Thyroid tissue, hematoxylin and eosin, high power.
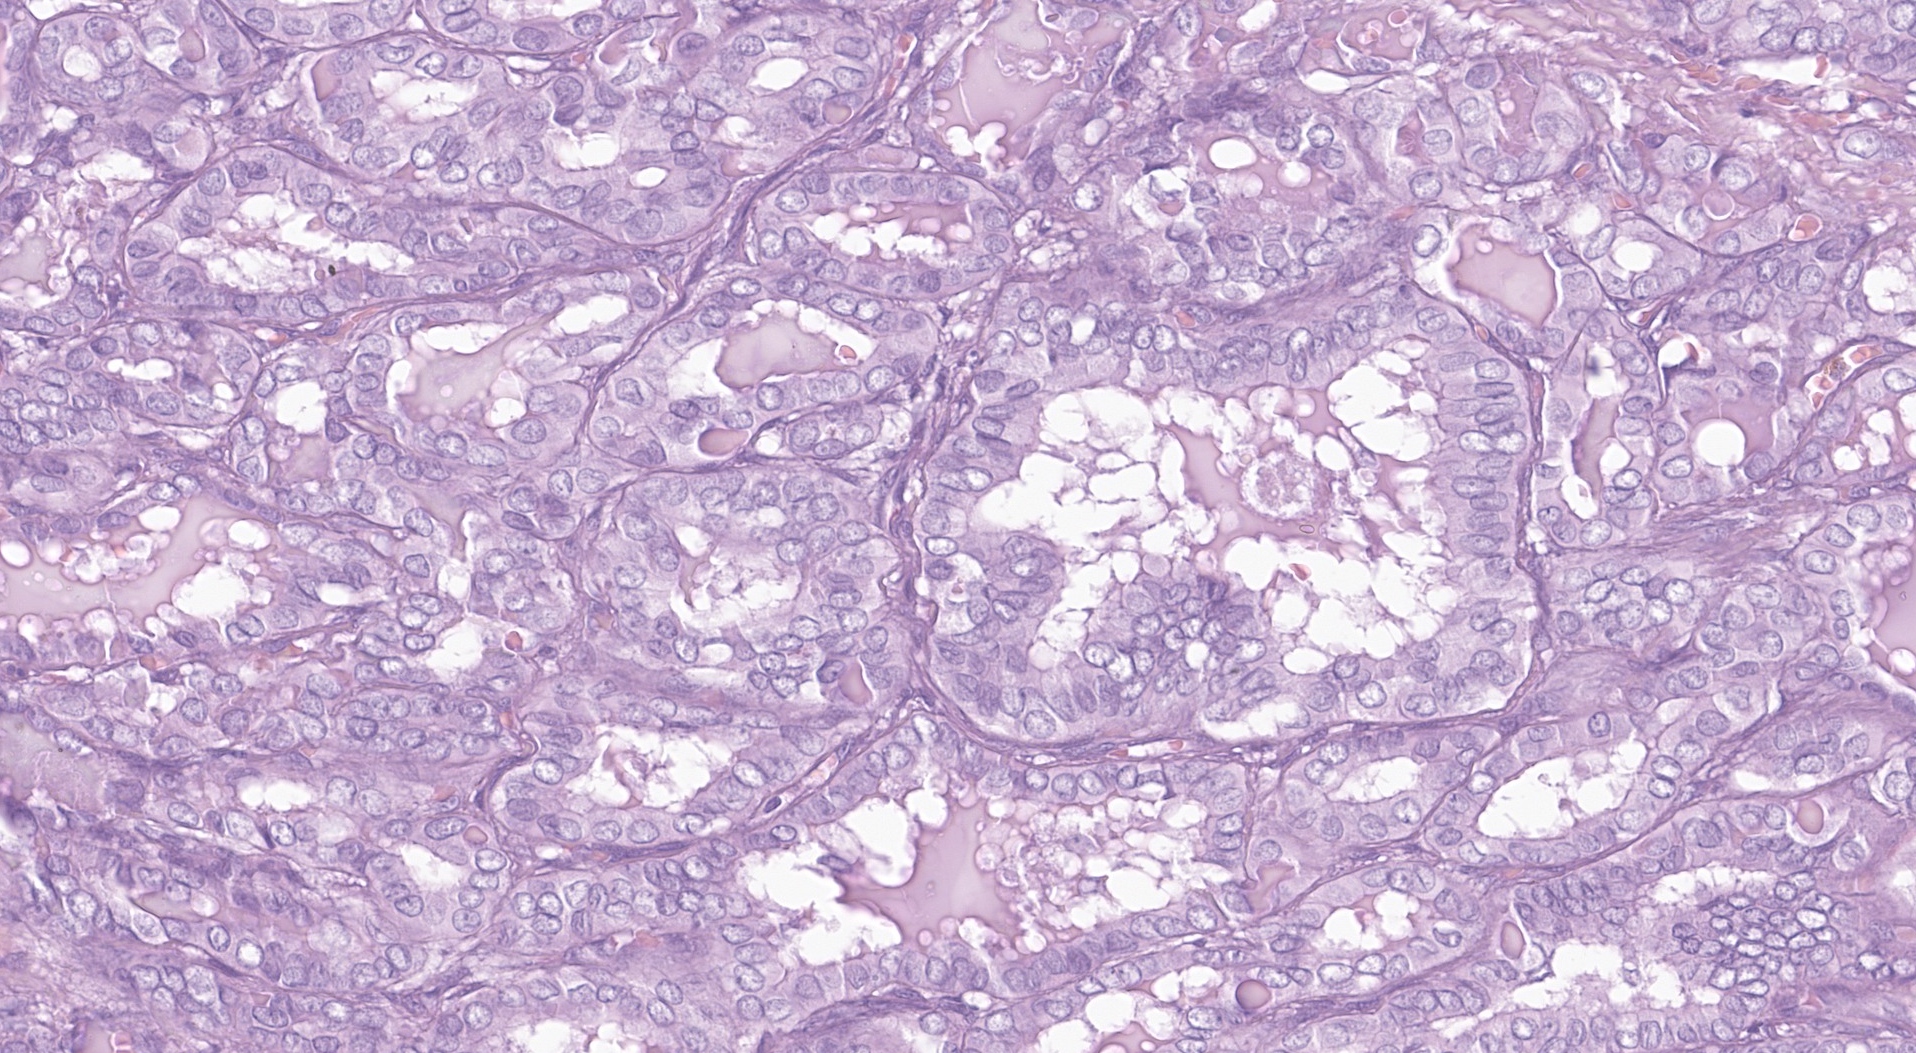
The appearance is that of papillary thyroid carcinoma.